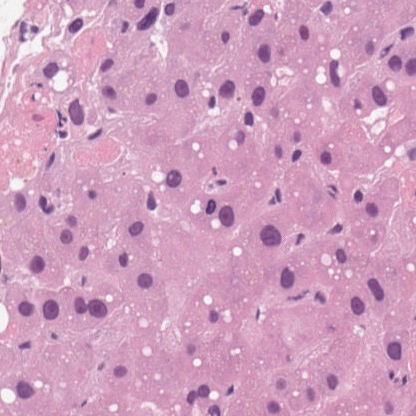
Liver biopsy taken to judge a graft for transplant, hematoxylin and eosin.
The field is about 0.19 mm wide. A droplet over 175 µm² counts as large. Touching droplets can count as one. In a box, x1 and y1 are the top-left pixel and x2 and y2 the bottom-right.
Fat droplets take up about 2.3% of the tissue in this field, only small droplets, about 110 in all.